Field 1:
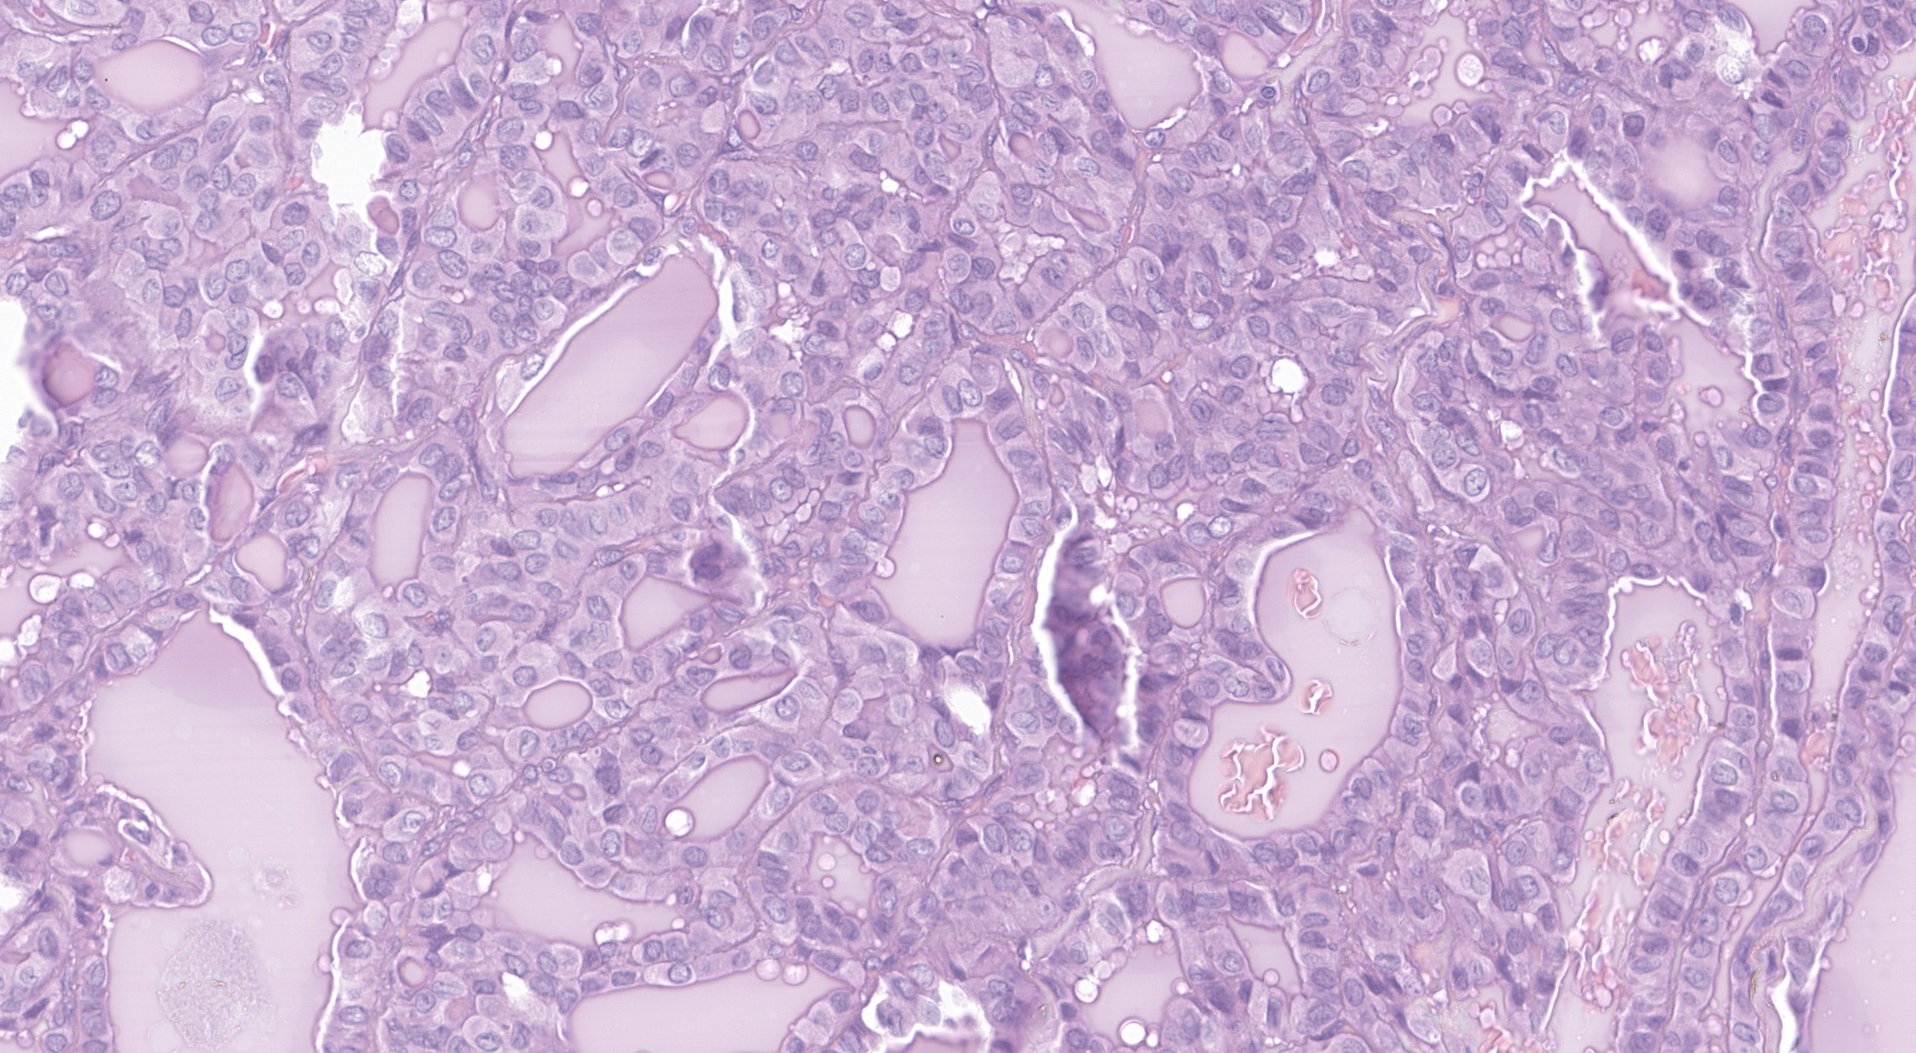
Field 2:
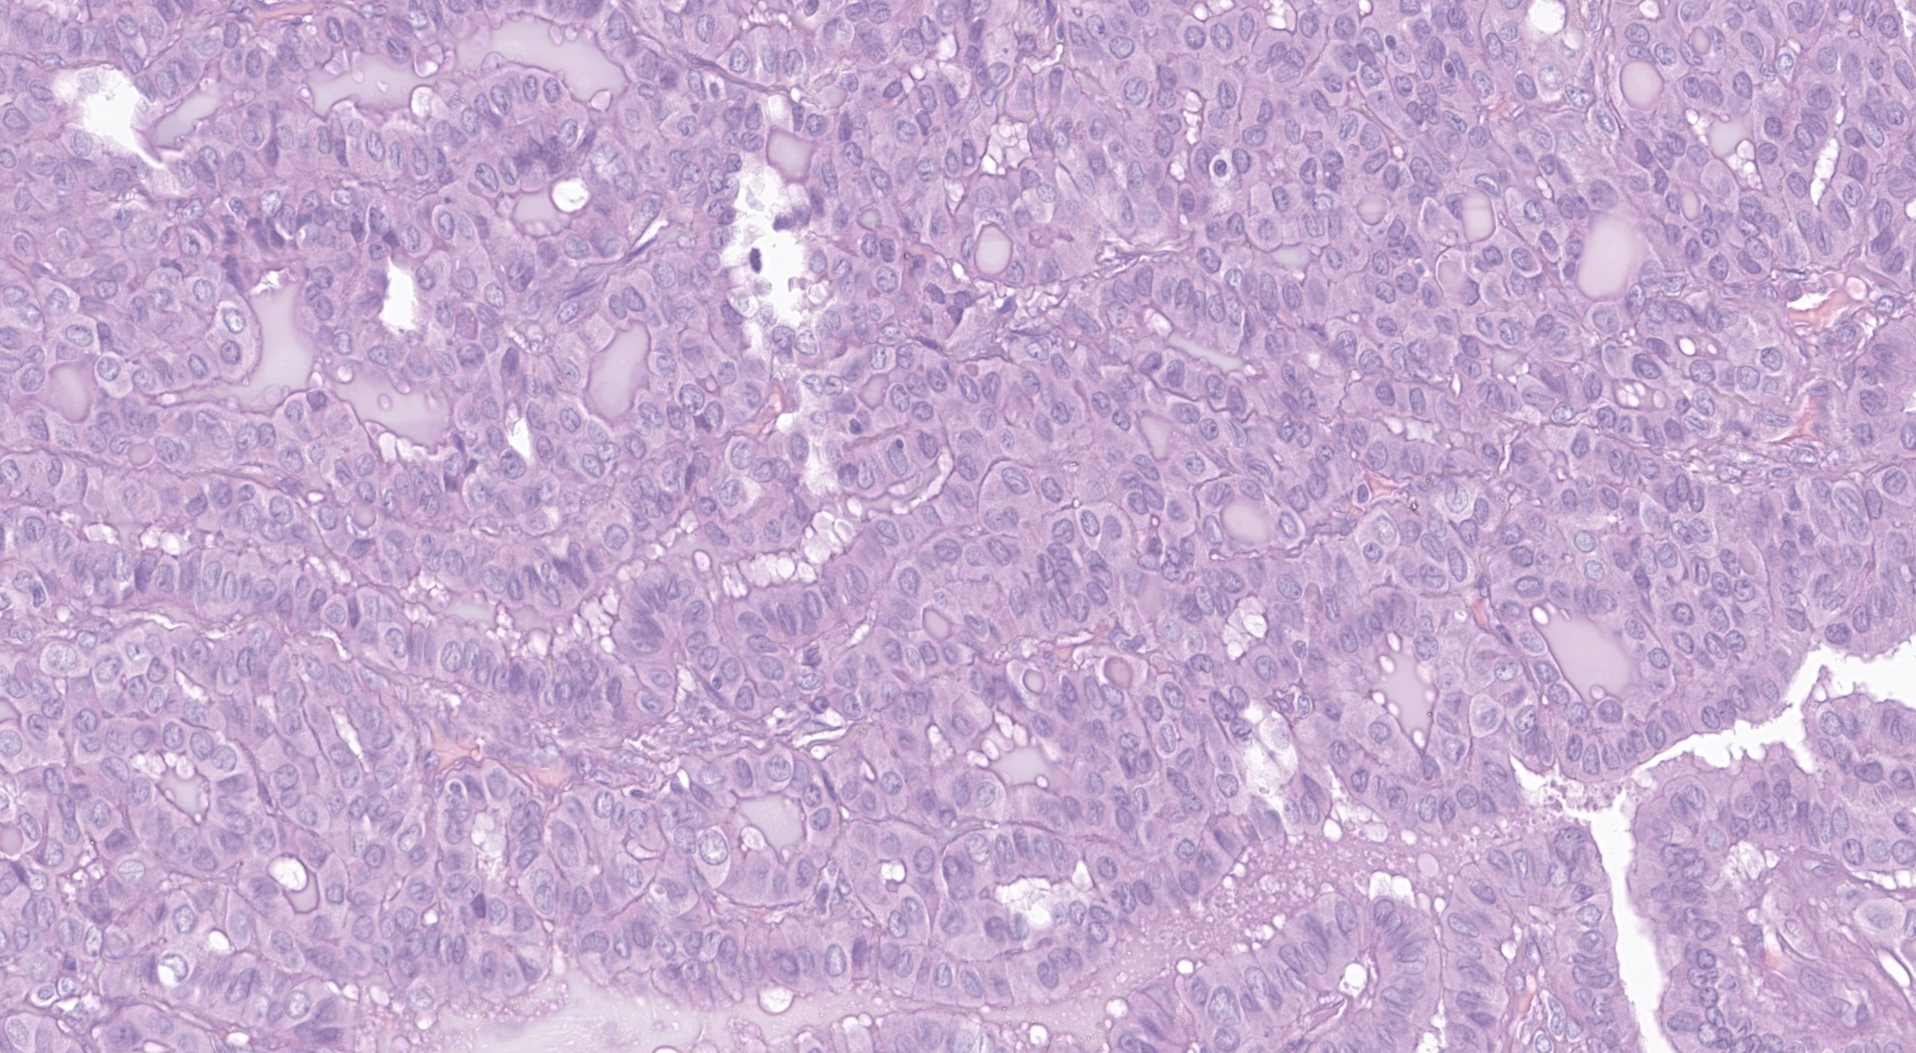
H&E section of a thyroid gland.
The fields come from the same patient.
Impression: consistent with papillary carcinoma.